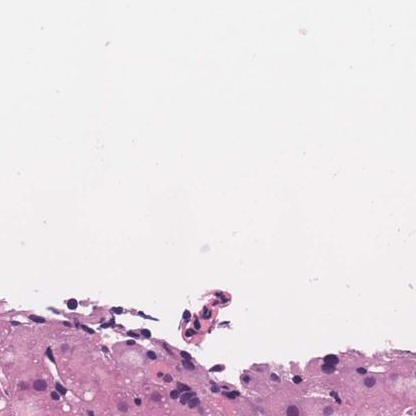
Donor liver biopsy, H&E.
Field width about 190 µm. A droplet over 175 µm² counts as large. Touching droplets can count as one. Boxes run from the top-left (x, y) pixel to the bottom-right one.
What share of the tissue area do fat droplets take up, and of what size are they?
About 0.6%.
Only small droplets, 6 in all.